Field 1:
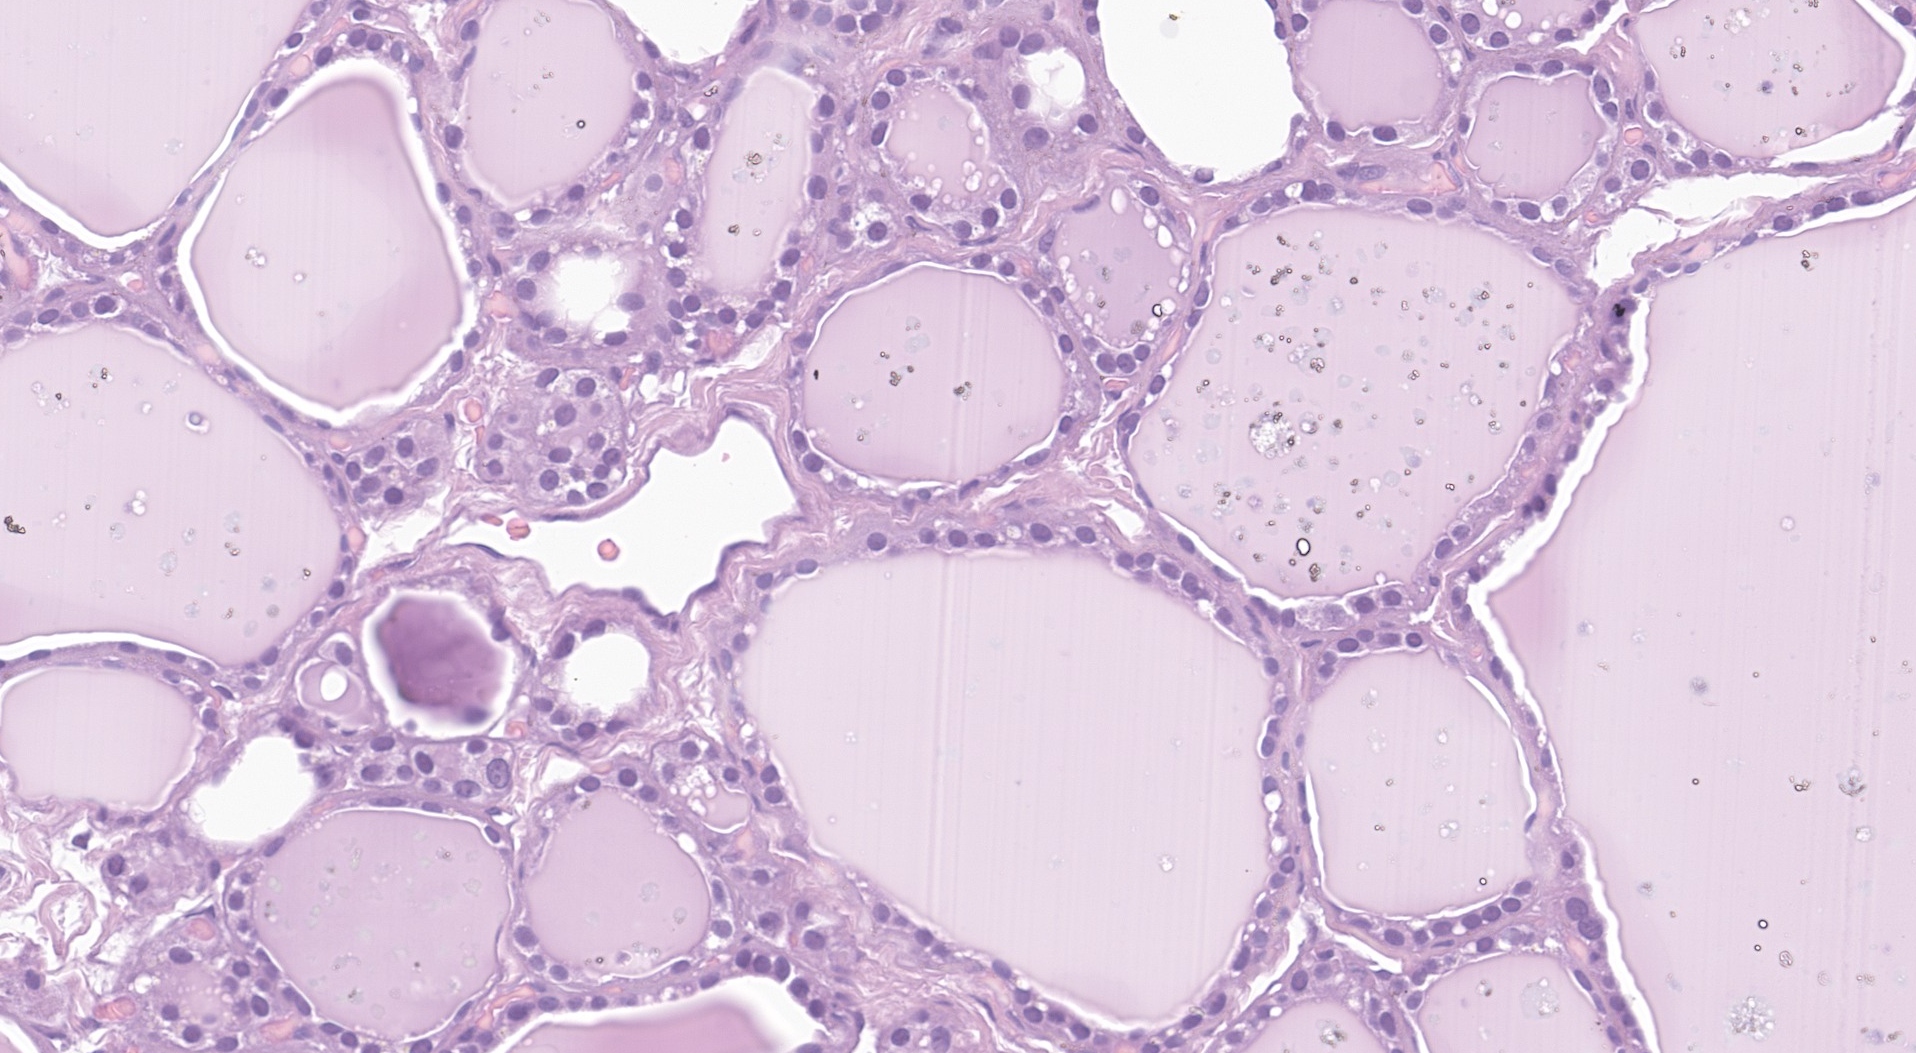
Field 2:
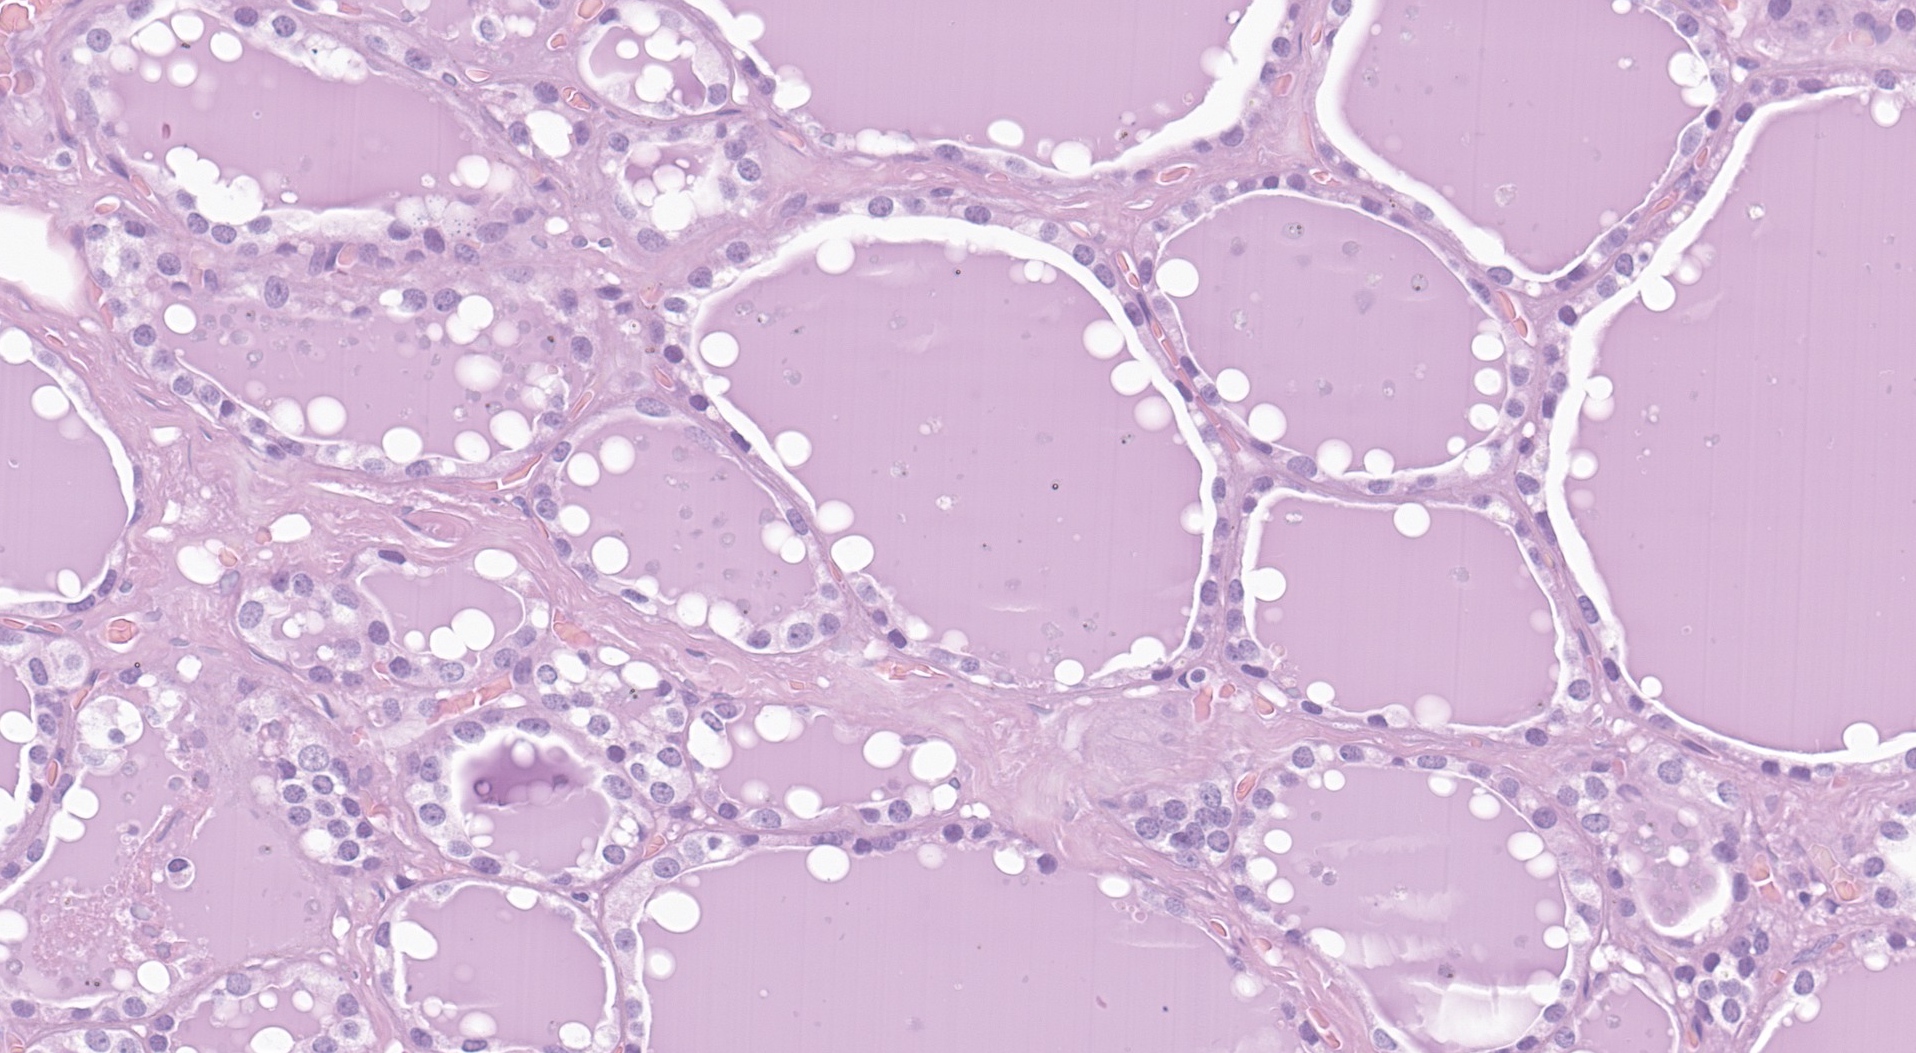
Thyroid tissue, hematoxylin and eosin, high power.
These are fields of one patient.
Field 1: no features of papillary thyroid carcinoma.
Field 2: no features of papillary thyroid carcinoma.